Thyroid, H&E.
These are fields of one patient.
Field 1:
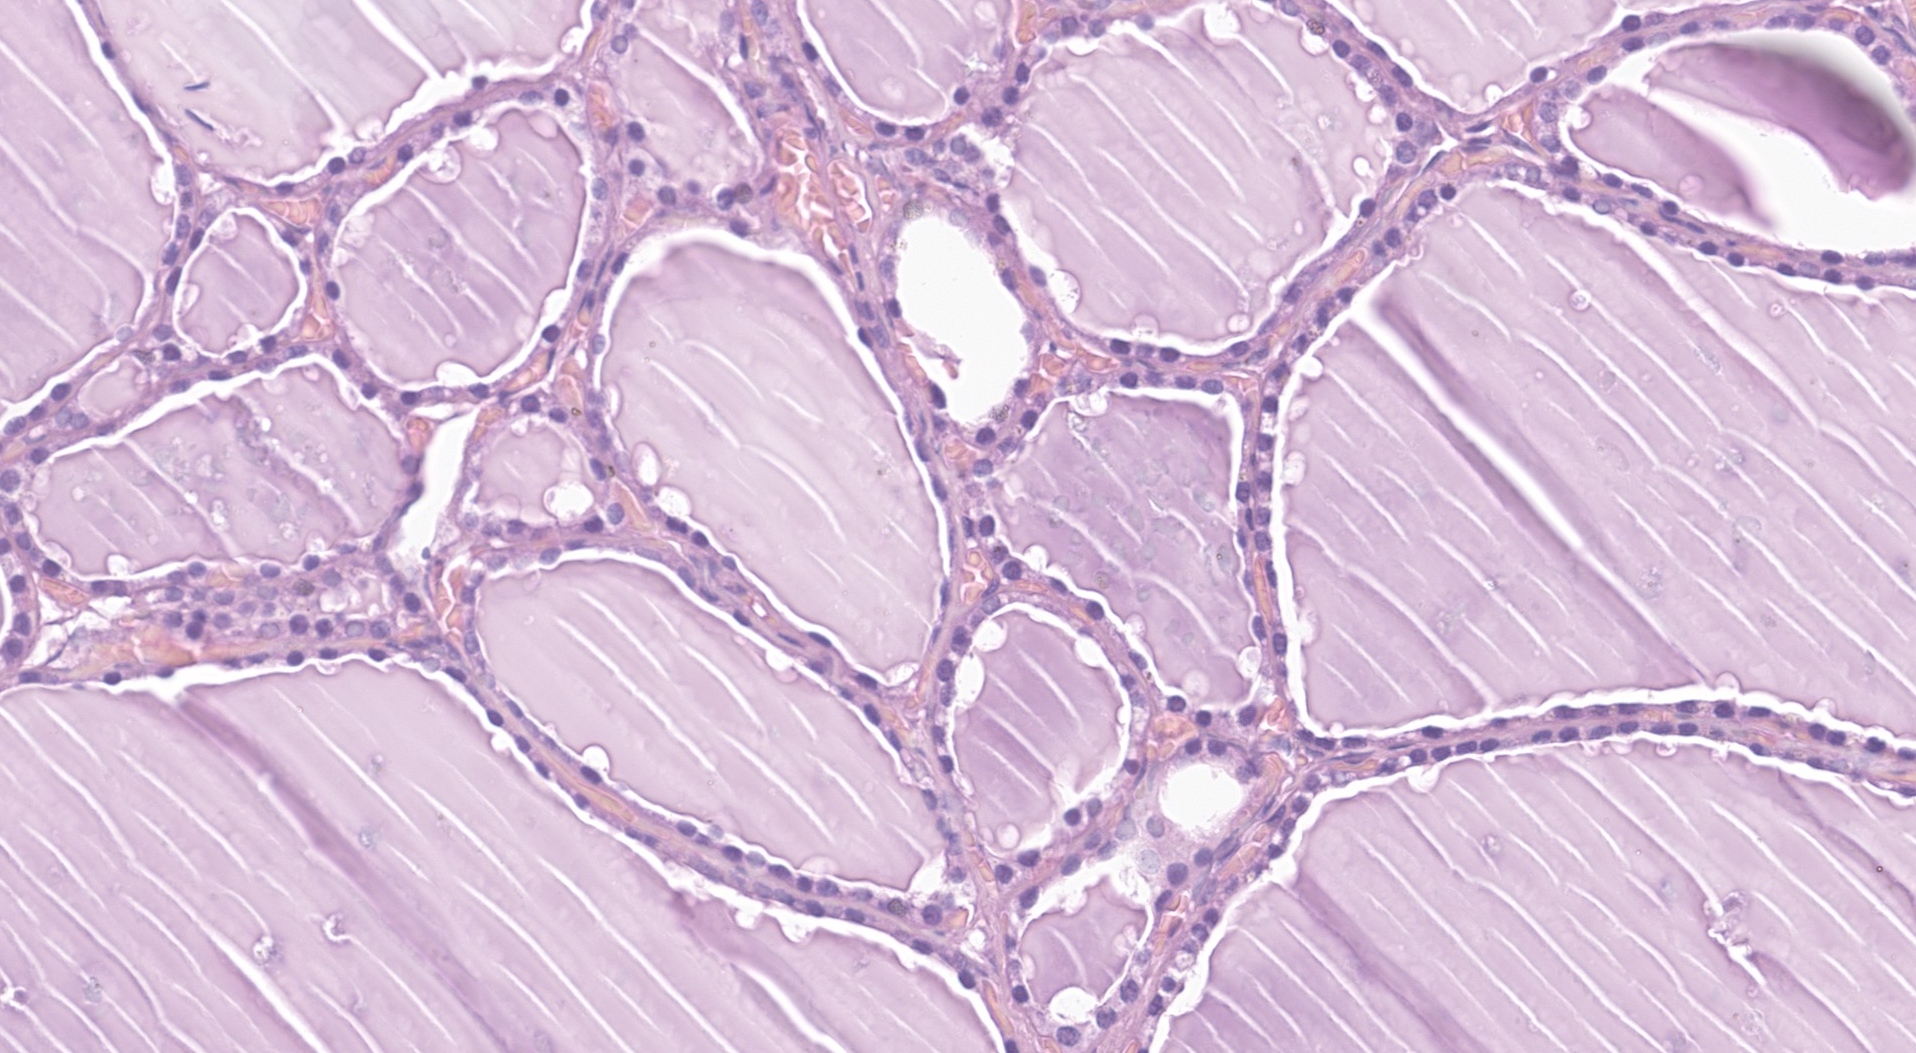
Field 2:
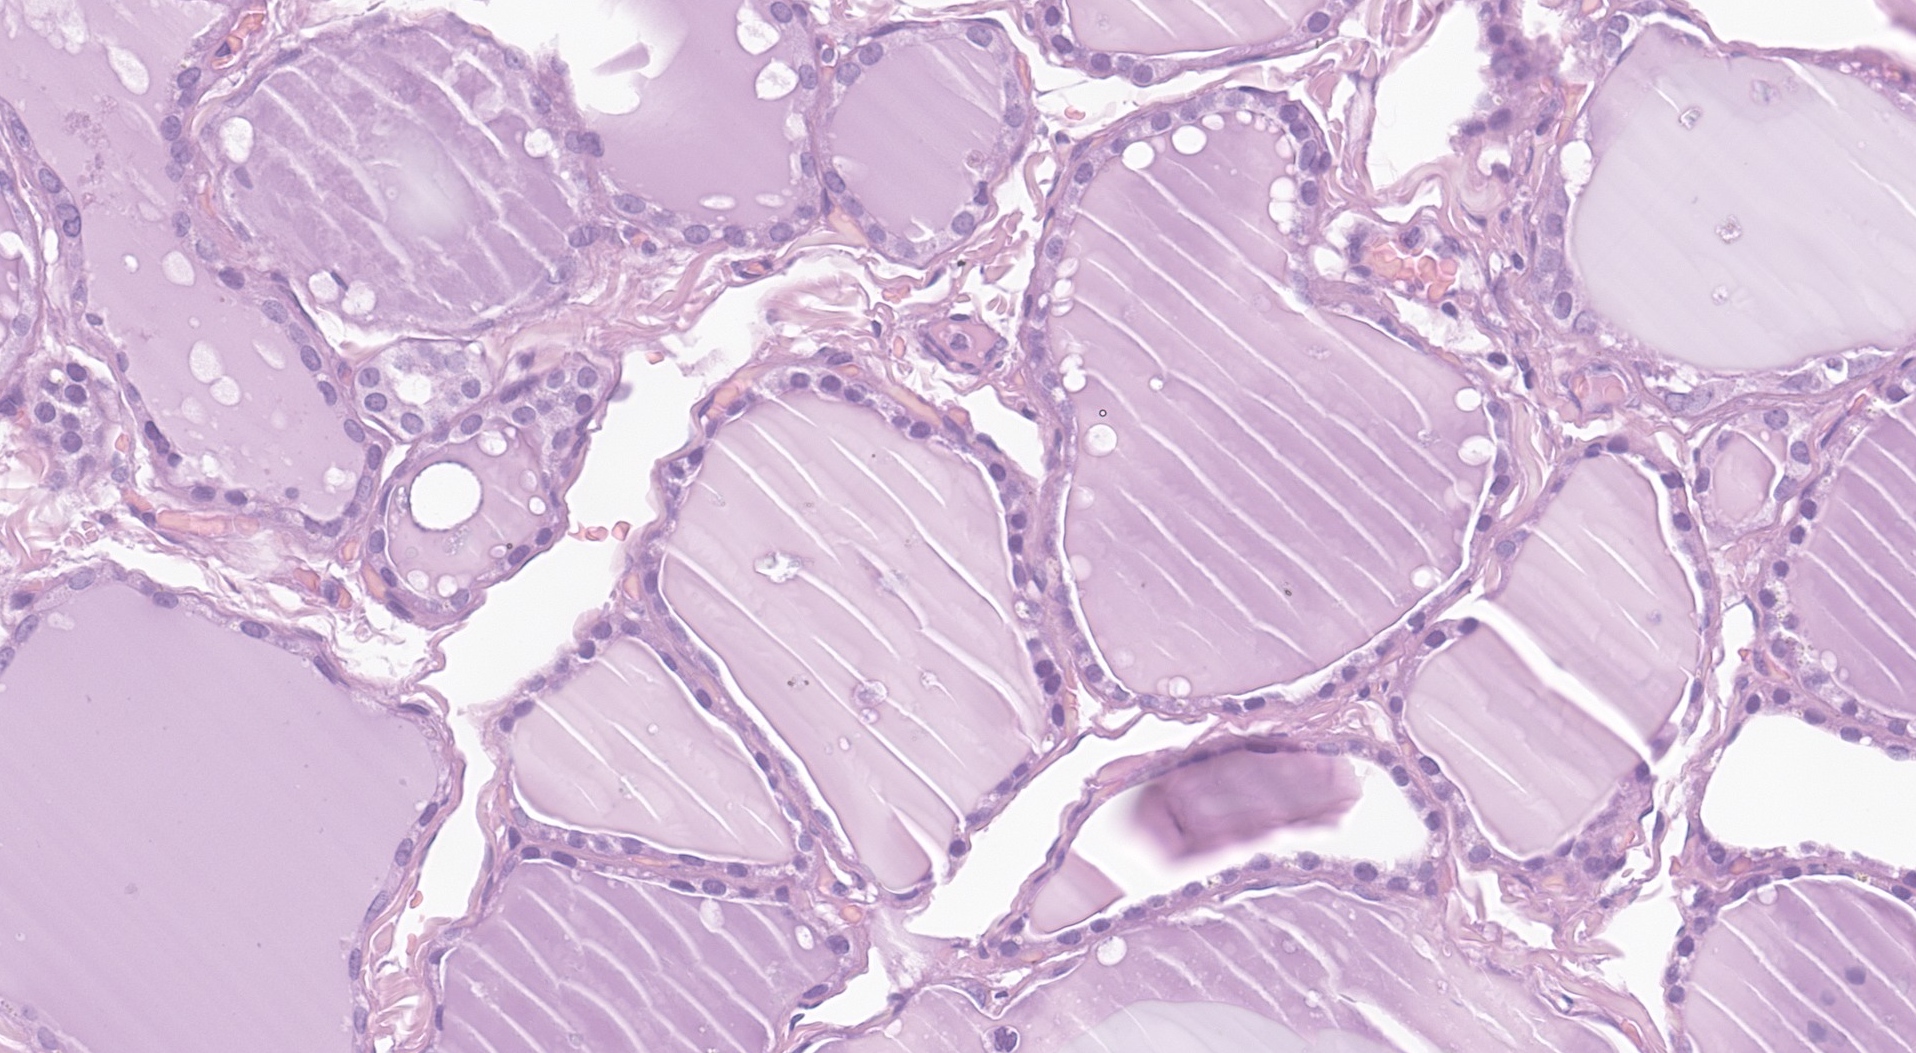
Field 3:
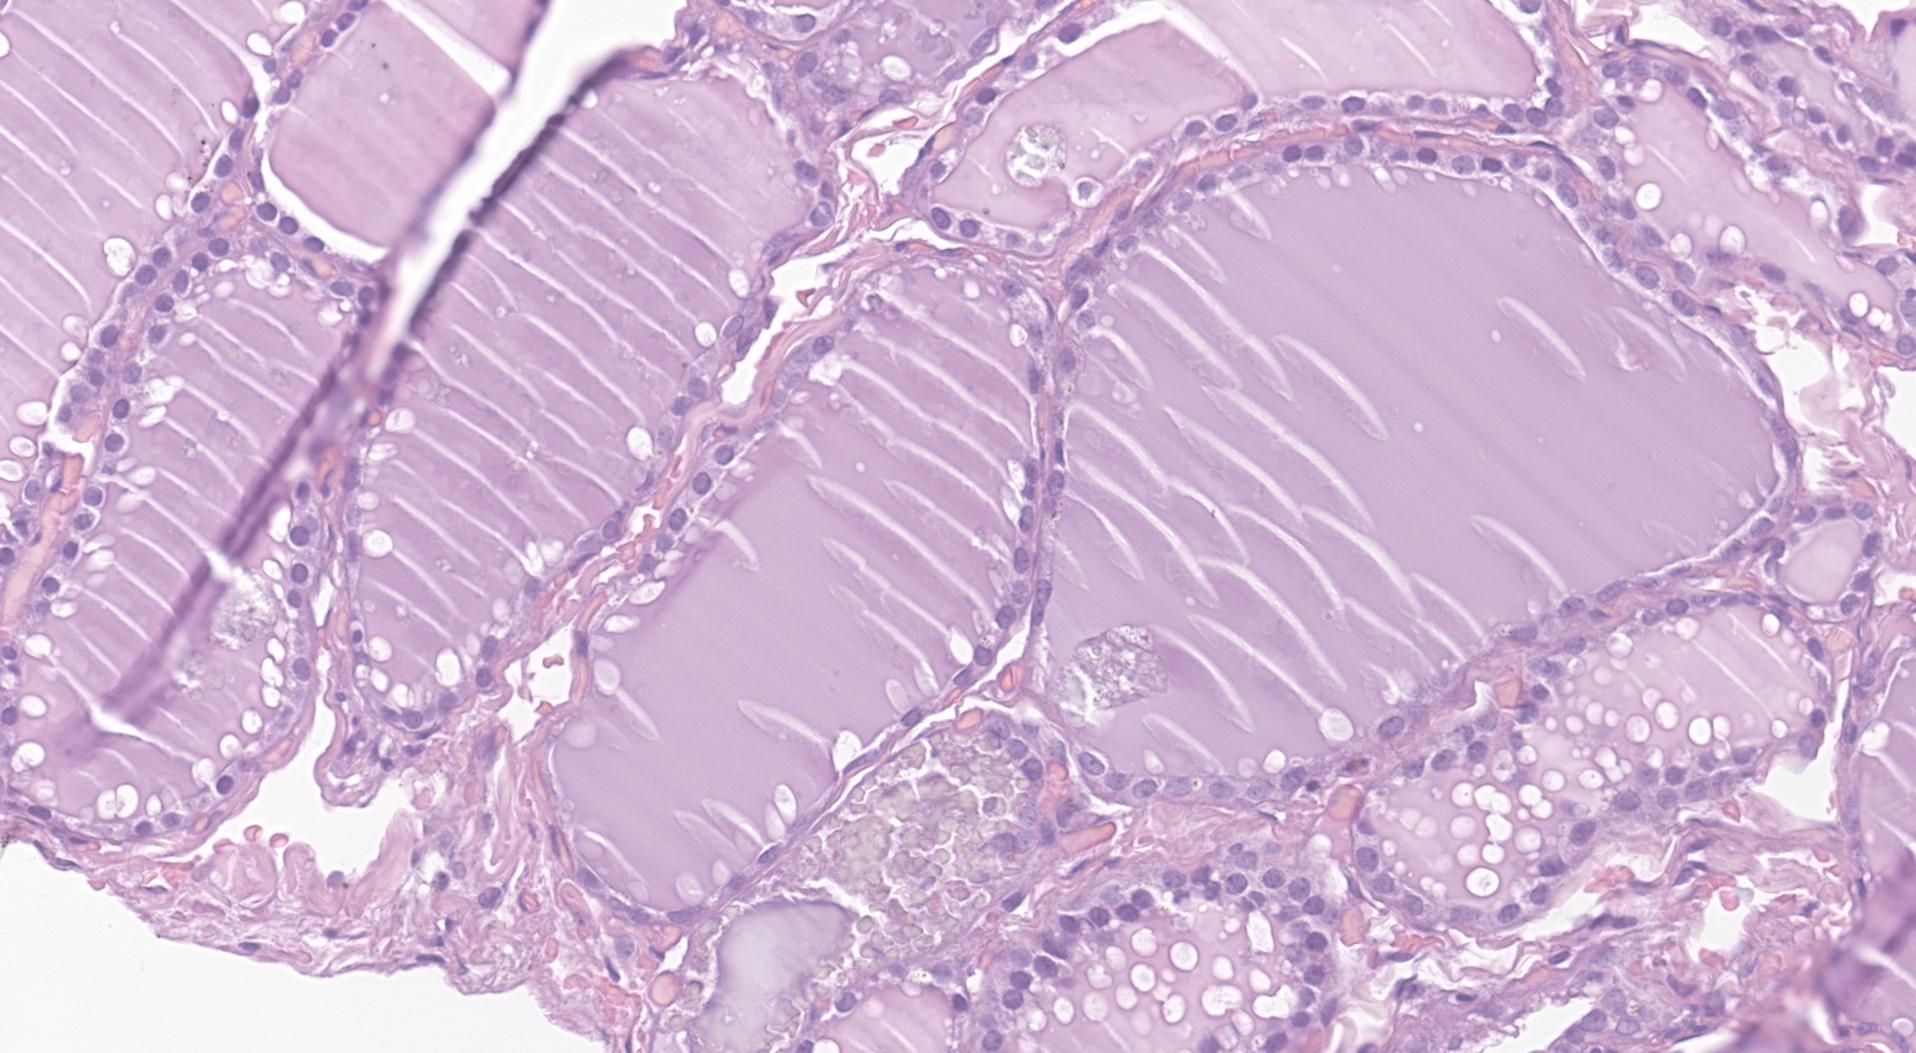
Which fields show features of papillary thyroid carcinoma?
None of them.